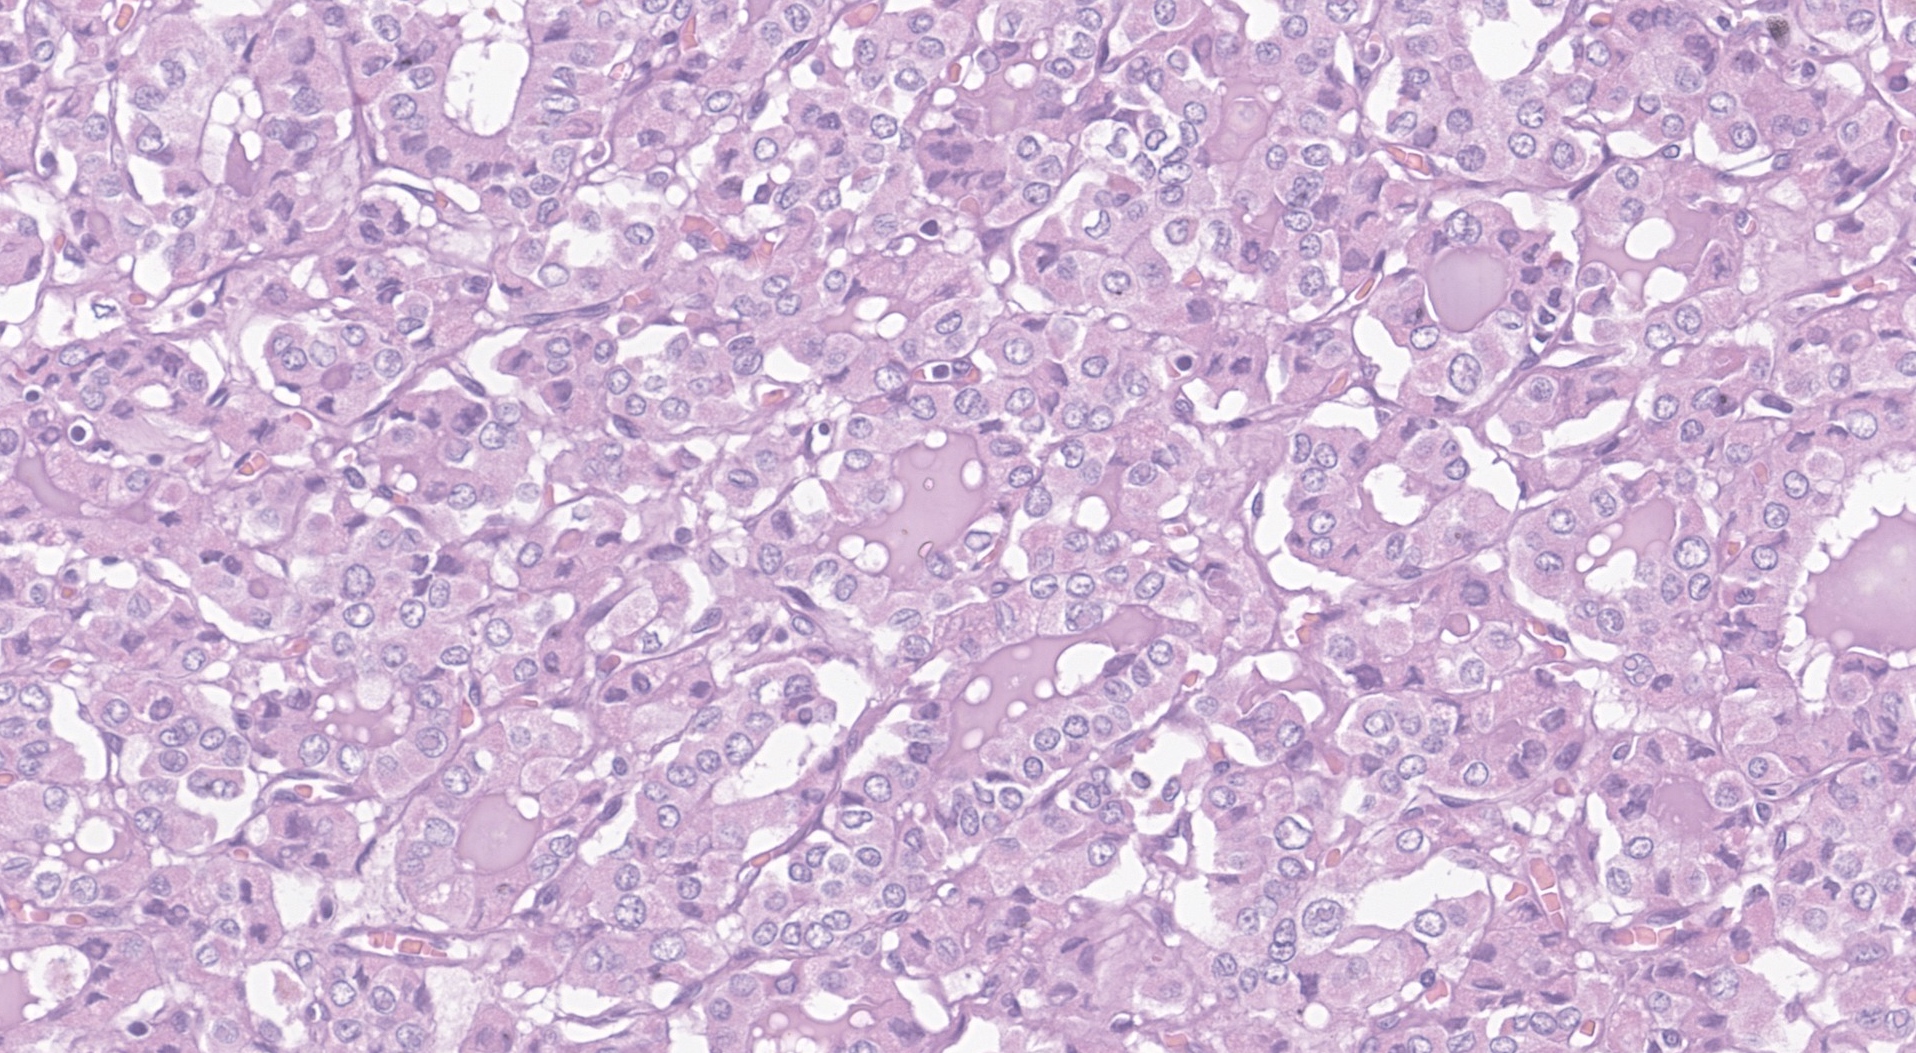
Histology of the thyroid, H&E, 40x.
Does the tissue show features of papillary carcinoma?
Yes. The tissue shows features of papillary thyroid carcinoma.